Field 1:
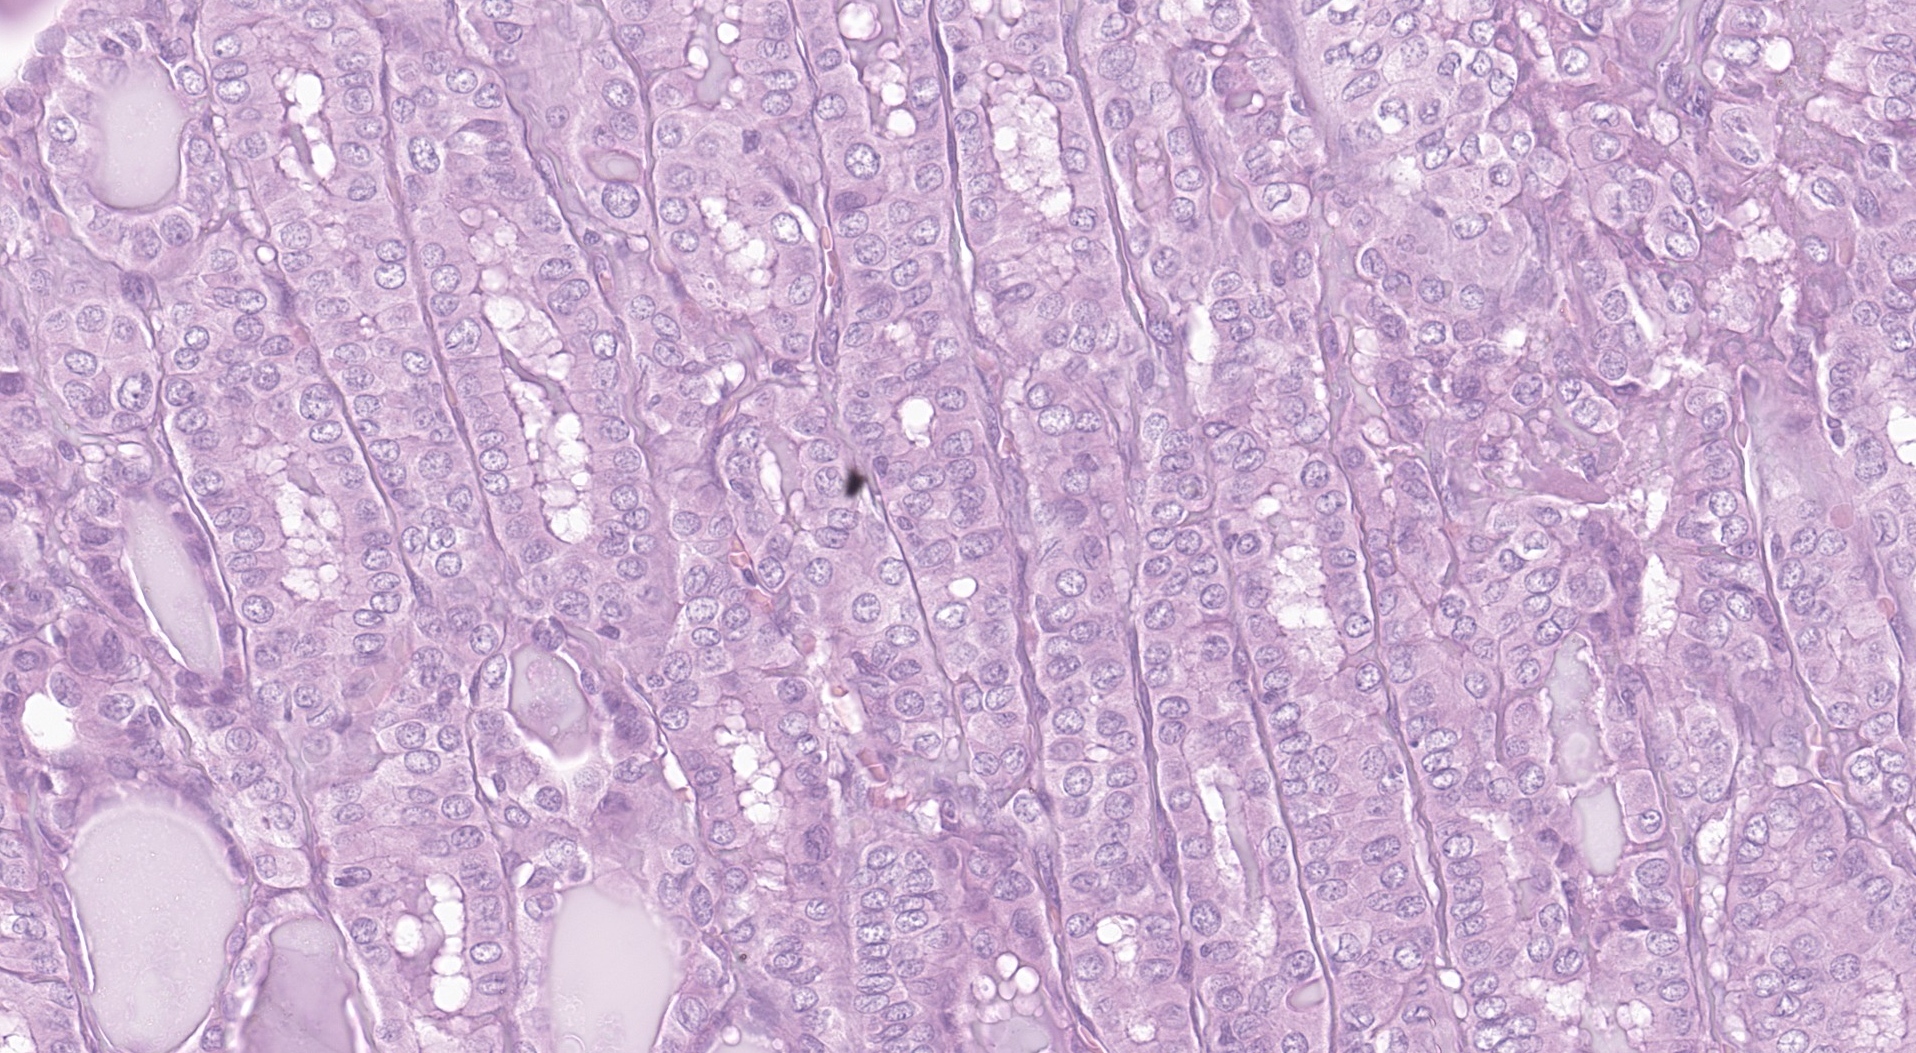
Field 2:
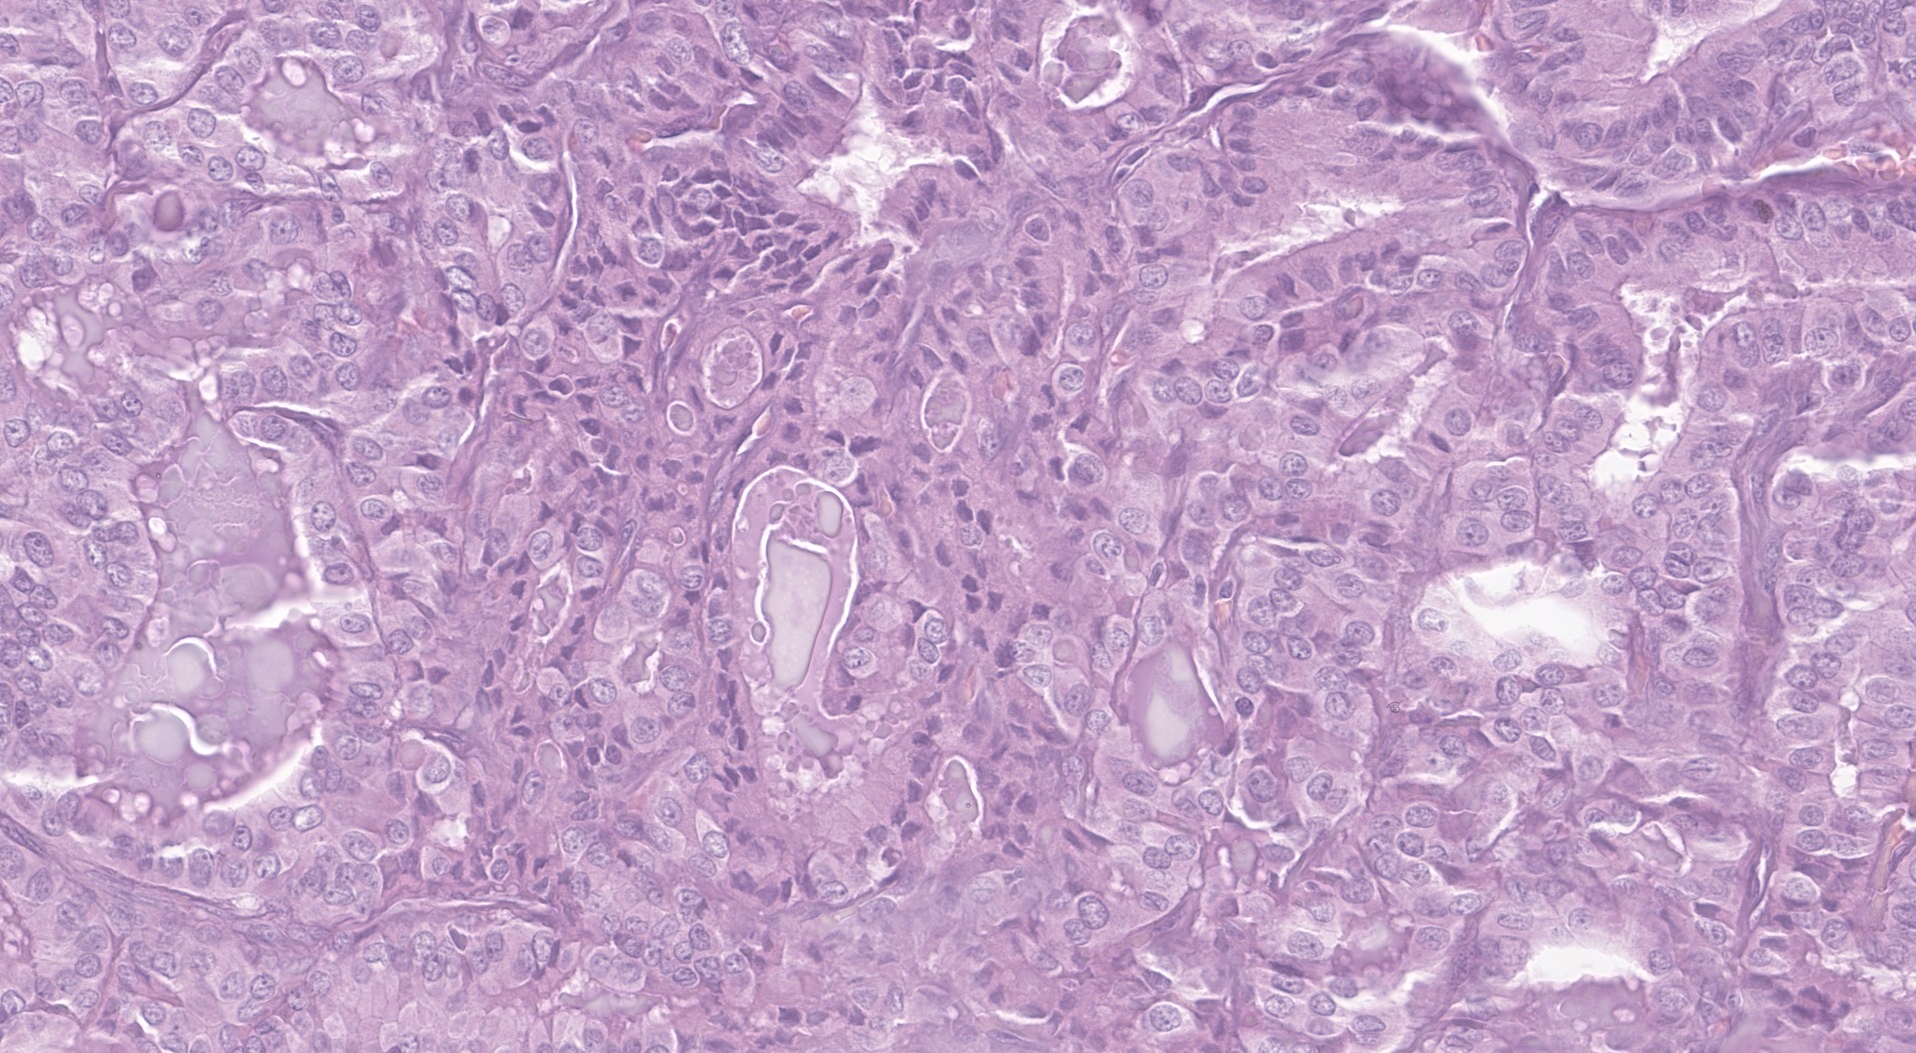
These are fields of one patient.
H&E section of a thyroid gland.
Findings: features of papillary thyroid carcinoma (PTC).